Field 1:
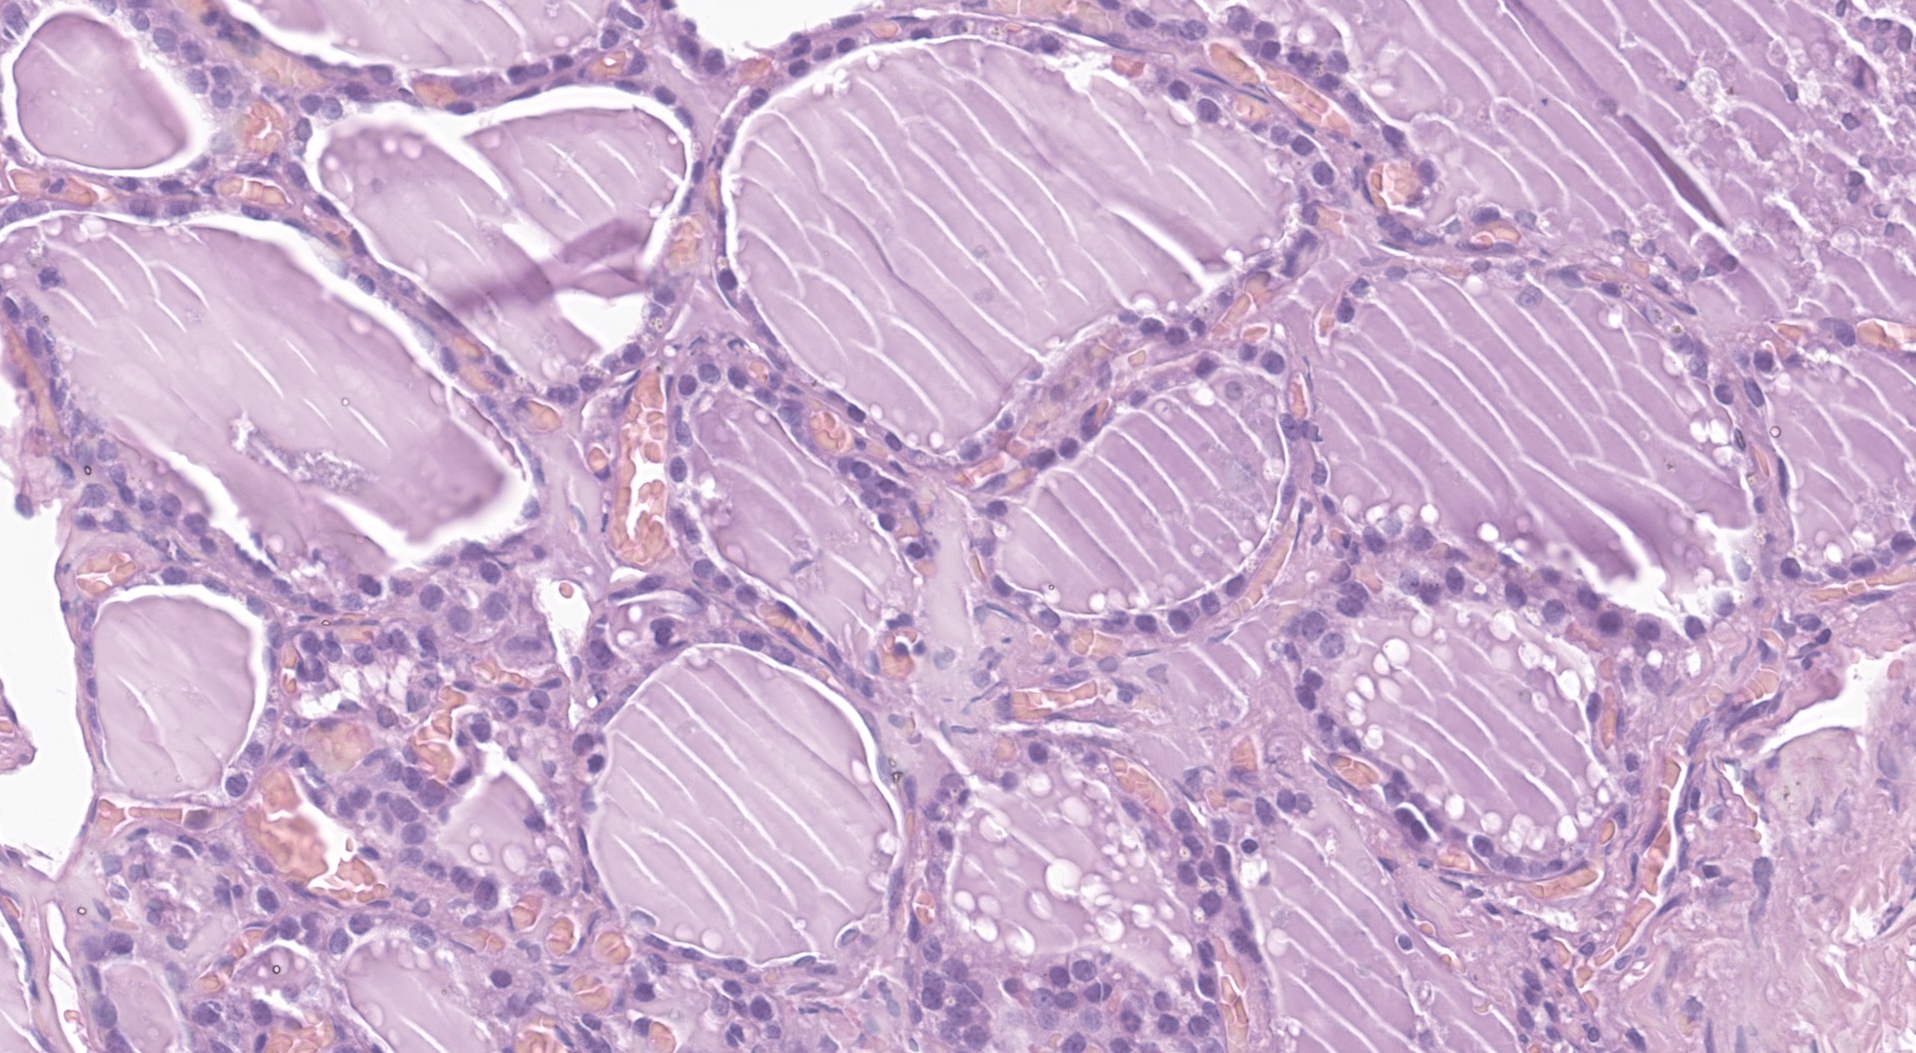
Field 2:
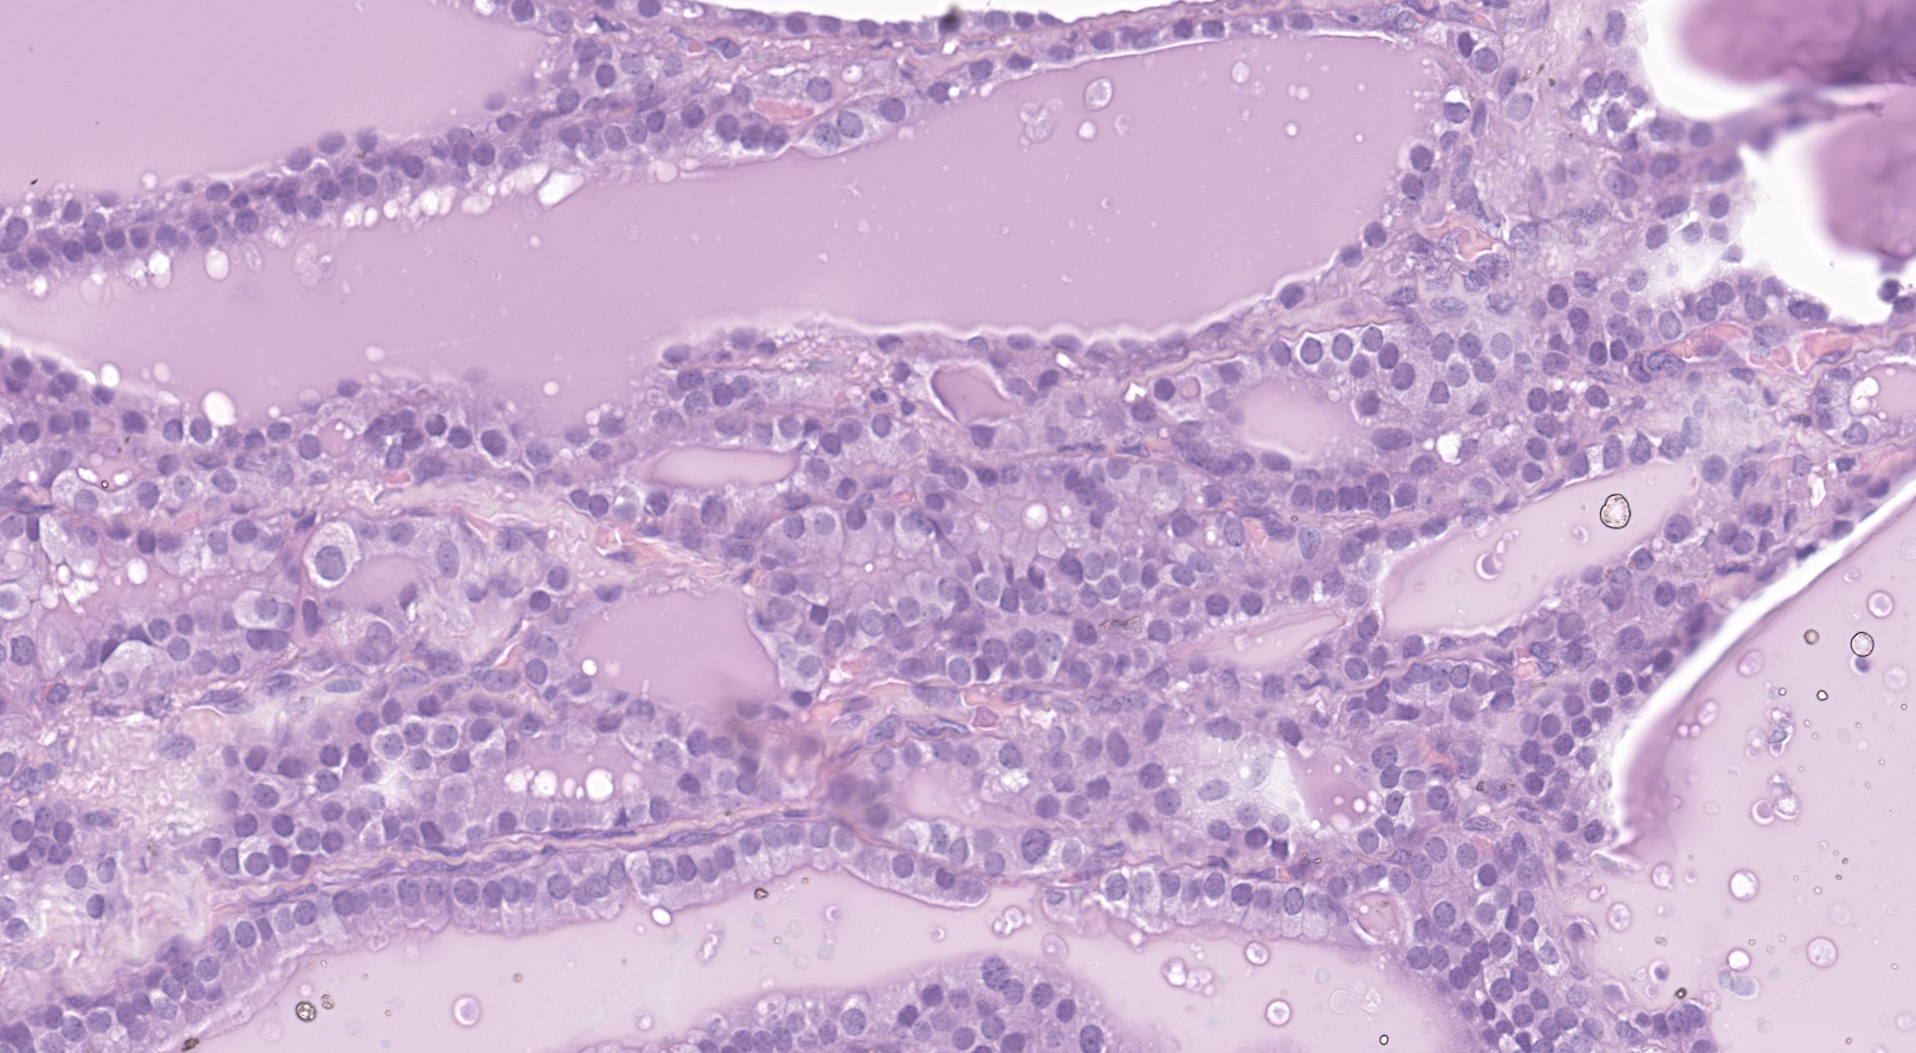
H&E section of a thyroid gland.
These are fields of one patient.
Field 1: thyroid tissue without features of papillary carcinoma.
Field 2: thyroid tissue without features of papillary carcinoma.